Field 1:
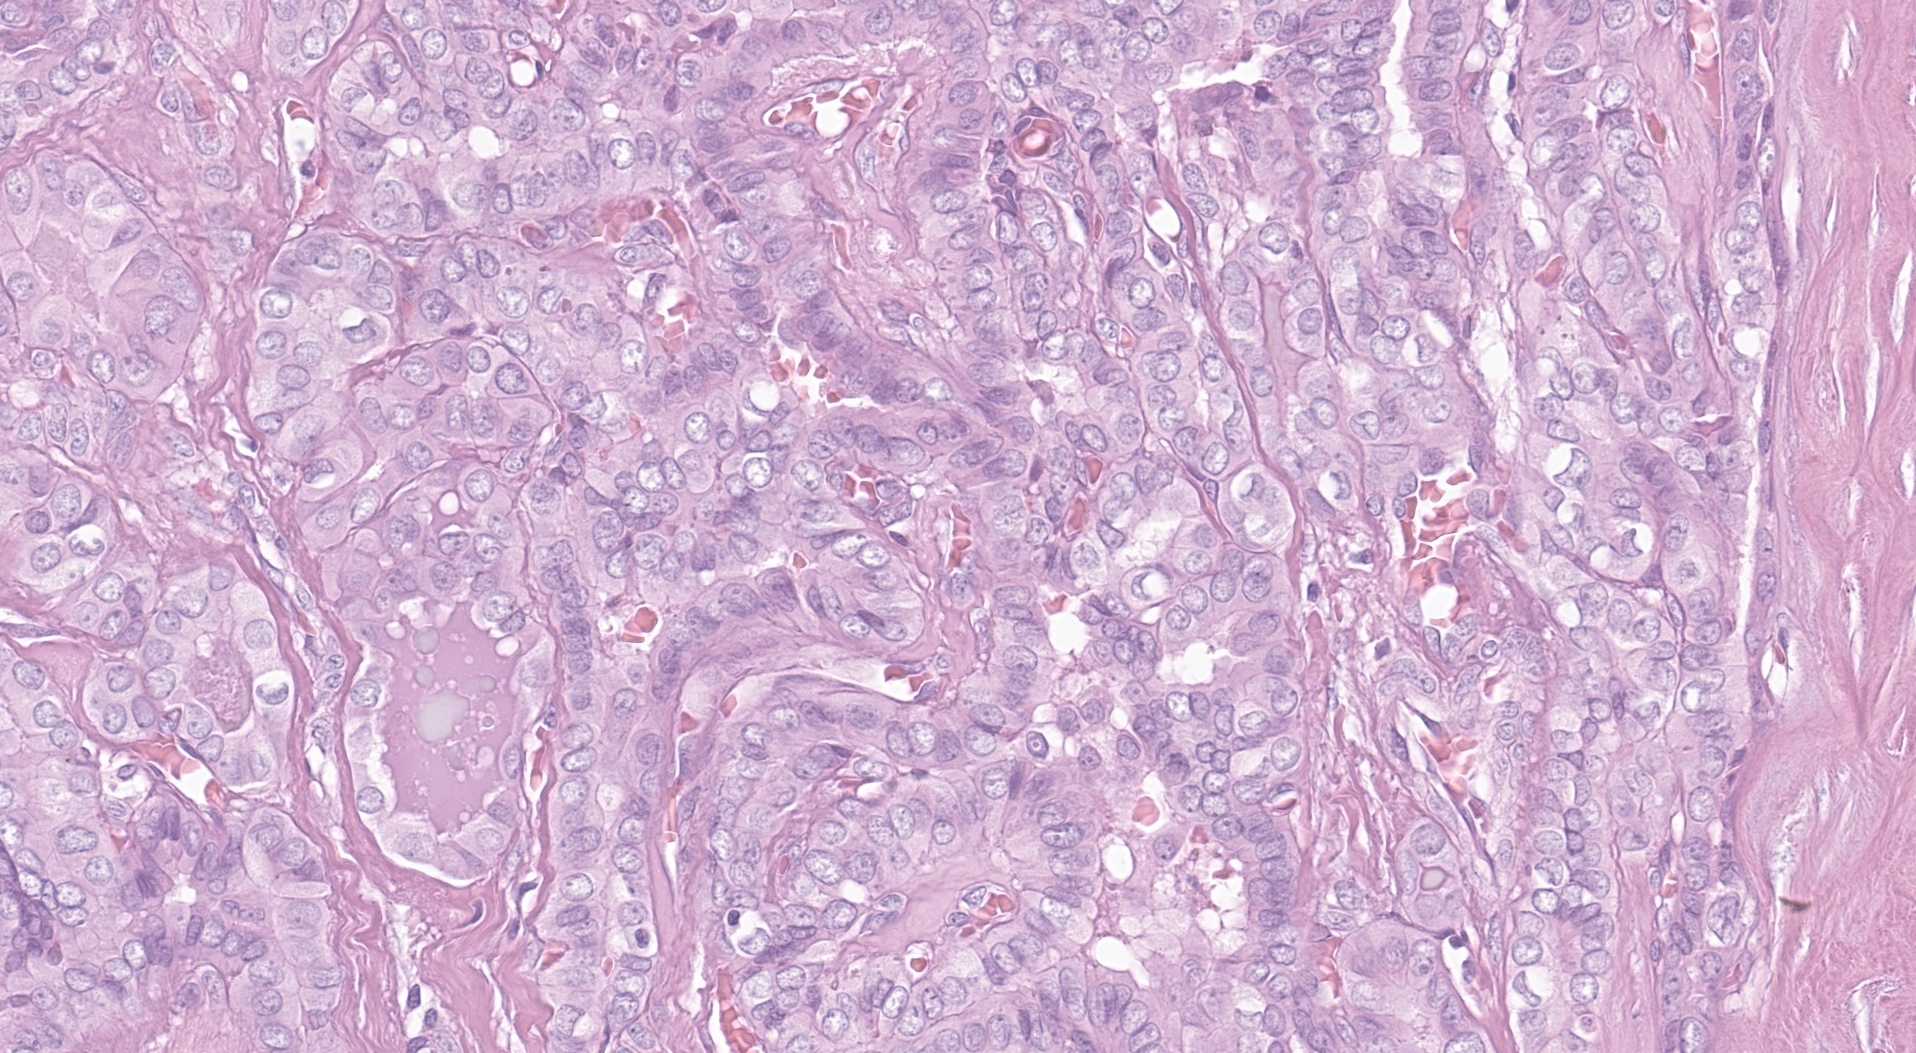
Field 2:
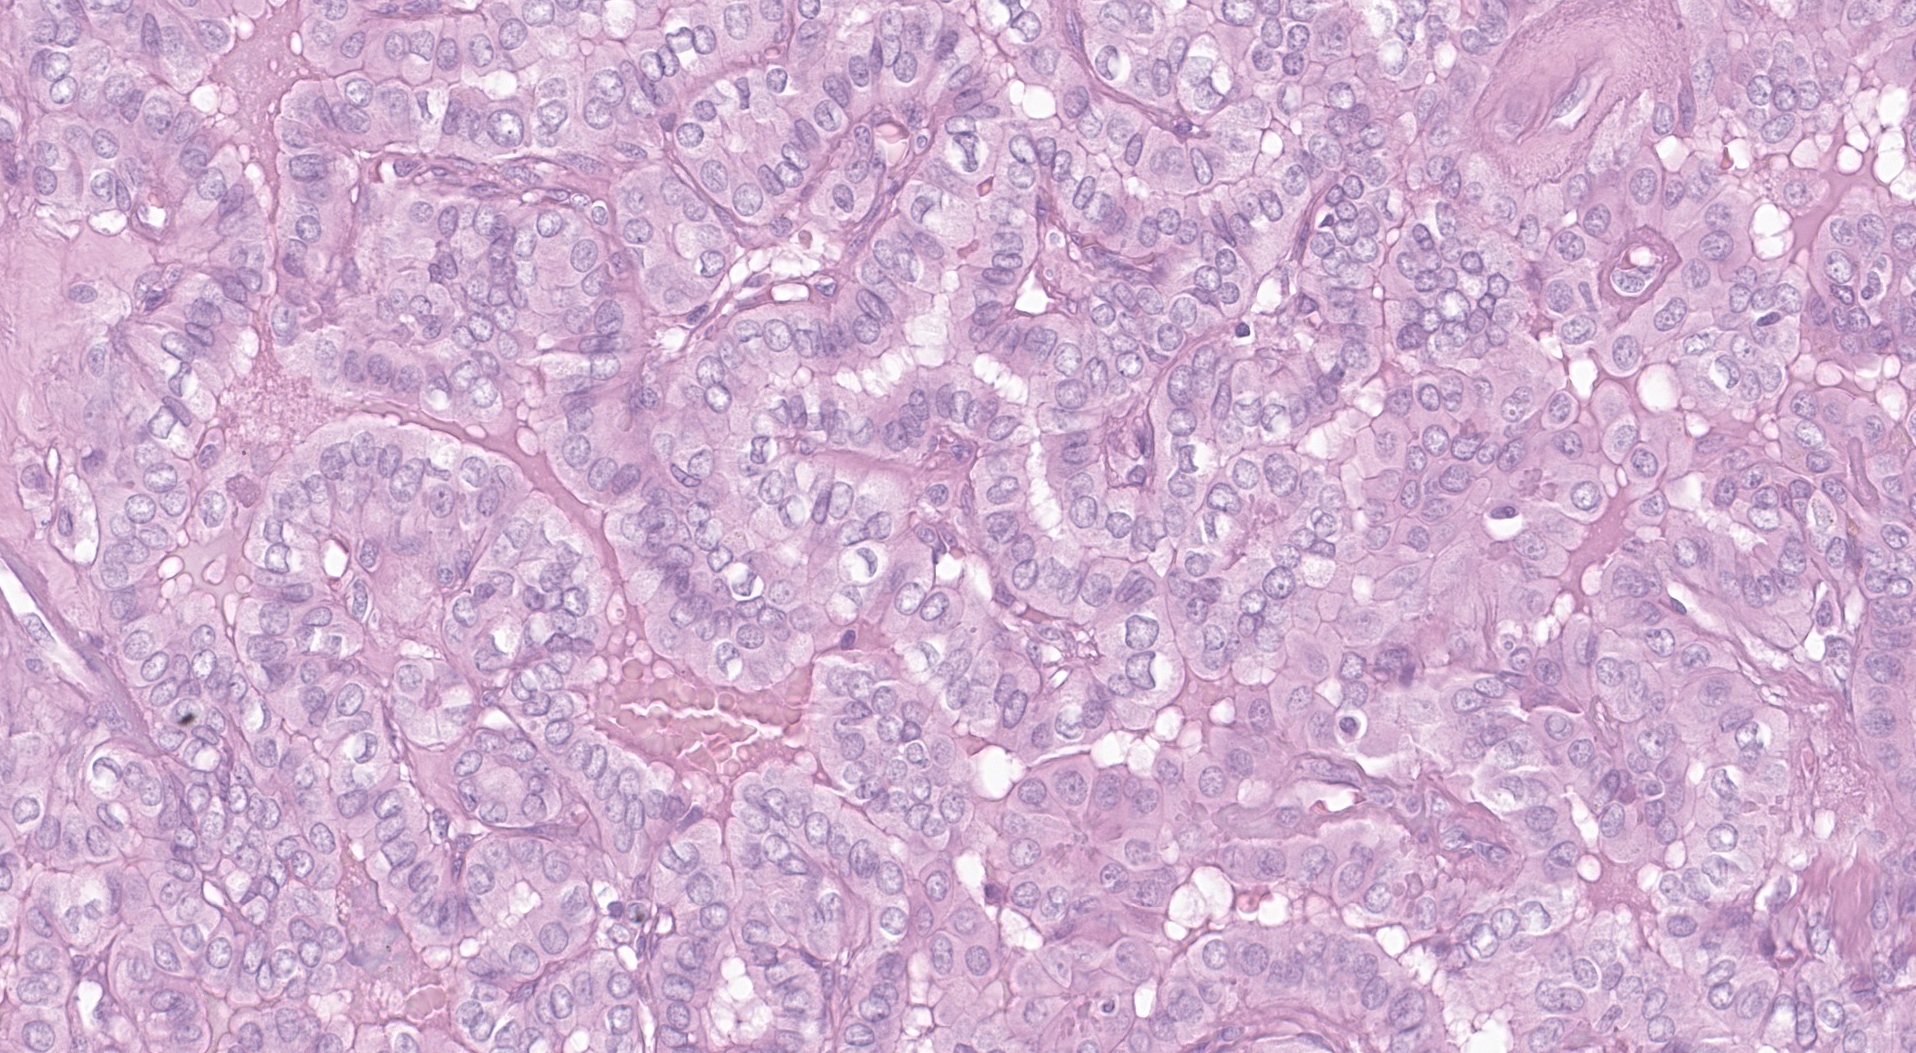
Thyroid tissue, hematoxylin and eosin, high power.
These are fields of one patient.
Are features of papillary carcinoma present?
Yes. The tissue shows features of papillary thyroid carcinoma.